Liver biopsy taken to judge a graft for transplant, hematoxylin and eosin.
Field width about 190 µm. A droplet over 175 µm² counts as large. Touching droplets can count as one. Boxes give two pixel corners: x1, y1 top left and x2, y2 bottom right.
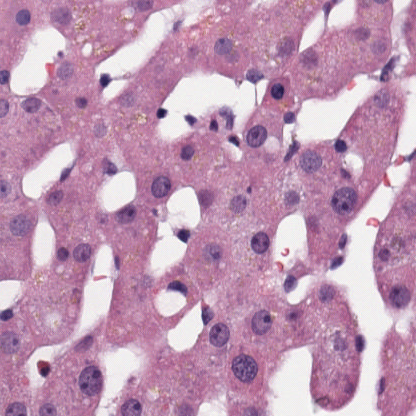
Fat droplets take up under 0.5% of the tissue in this field, only small droplets, 11 in all.